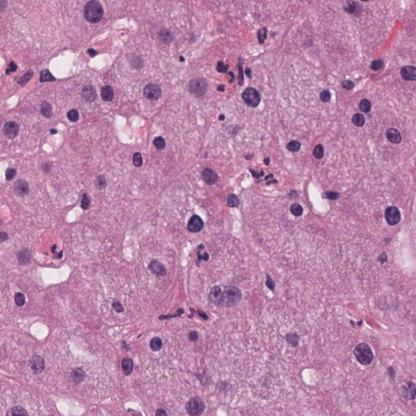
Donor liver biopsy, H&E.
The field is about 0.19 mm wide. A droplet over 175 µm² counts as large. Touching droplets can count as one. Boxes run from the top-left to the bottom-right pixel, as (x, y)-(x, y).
Steatosis: about 1% of the tissue area
Pattern: only small droplets
Droplets: about 15 small fat droplets